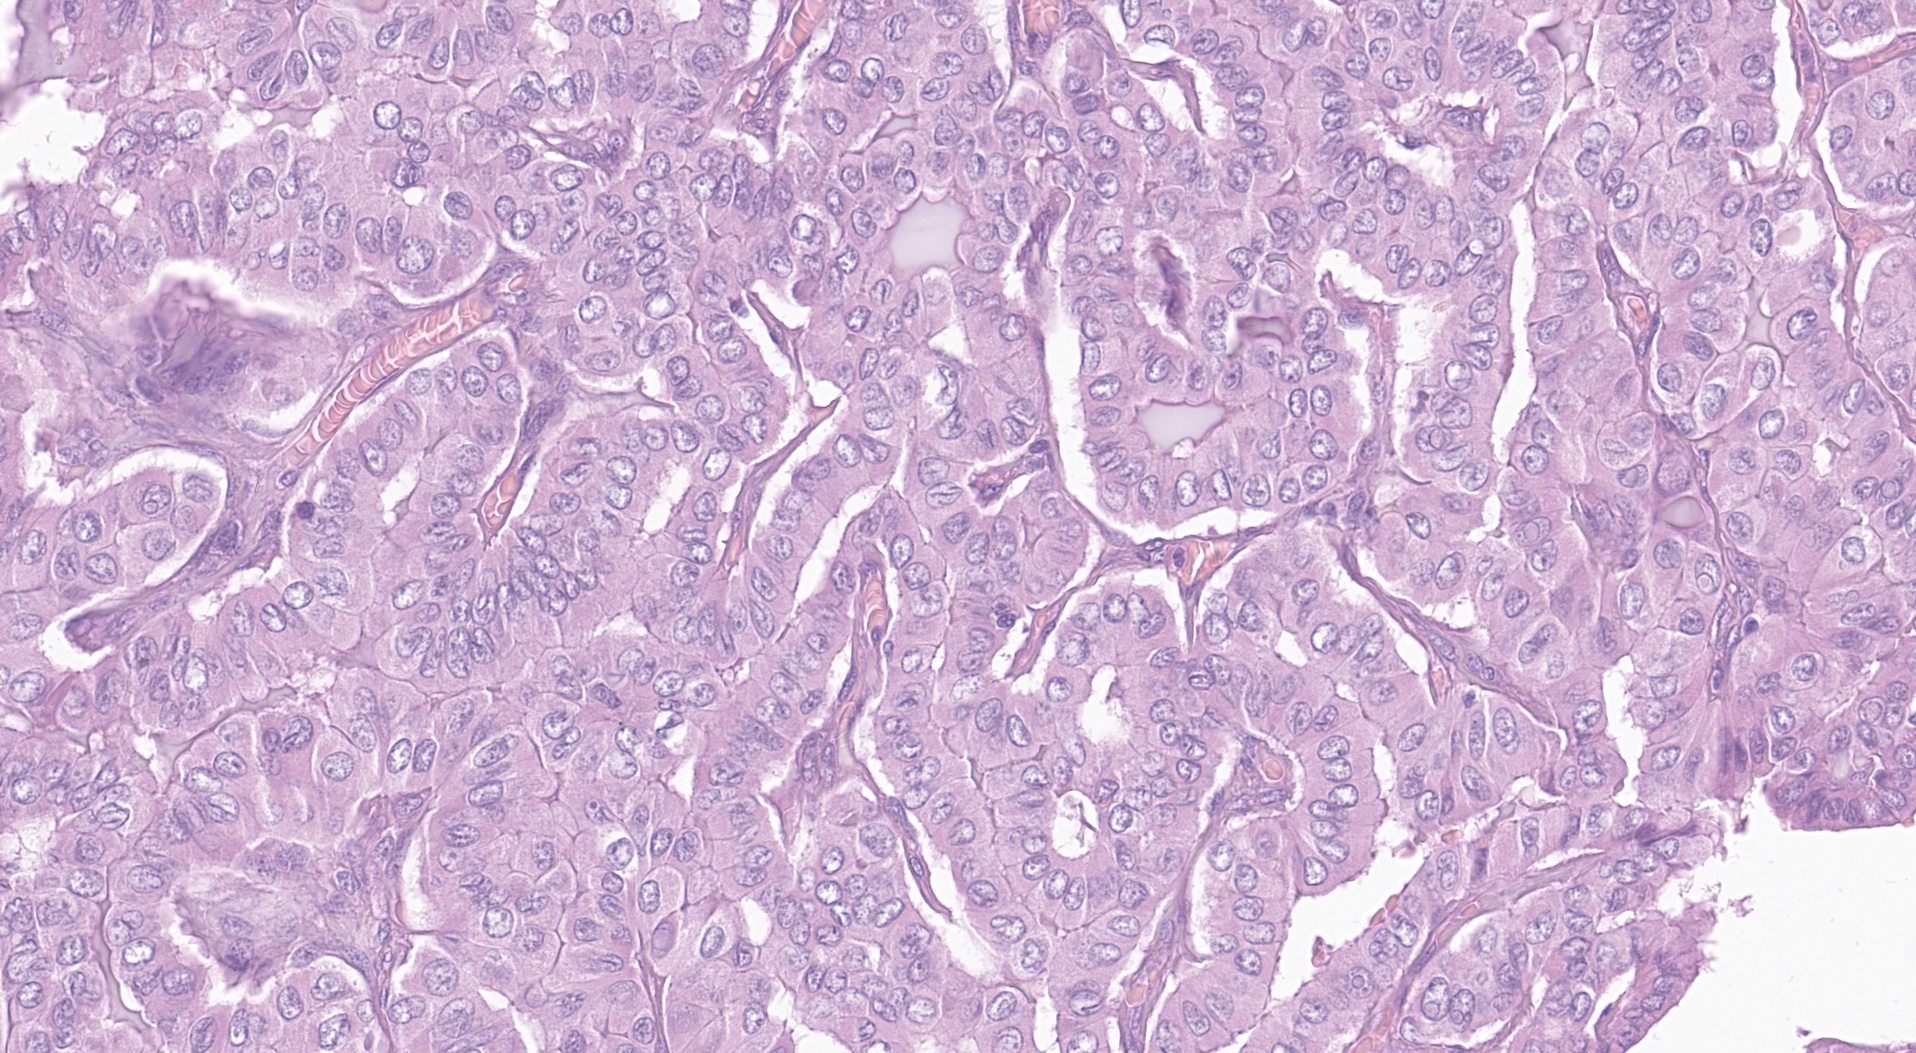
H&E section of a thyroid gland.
Findings: features of papillary thyroid carcinoma.